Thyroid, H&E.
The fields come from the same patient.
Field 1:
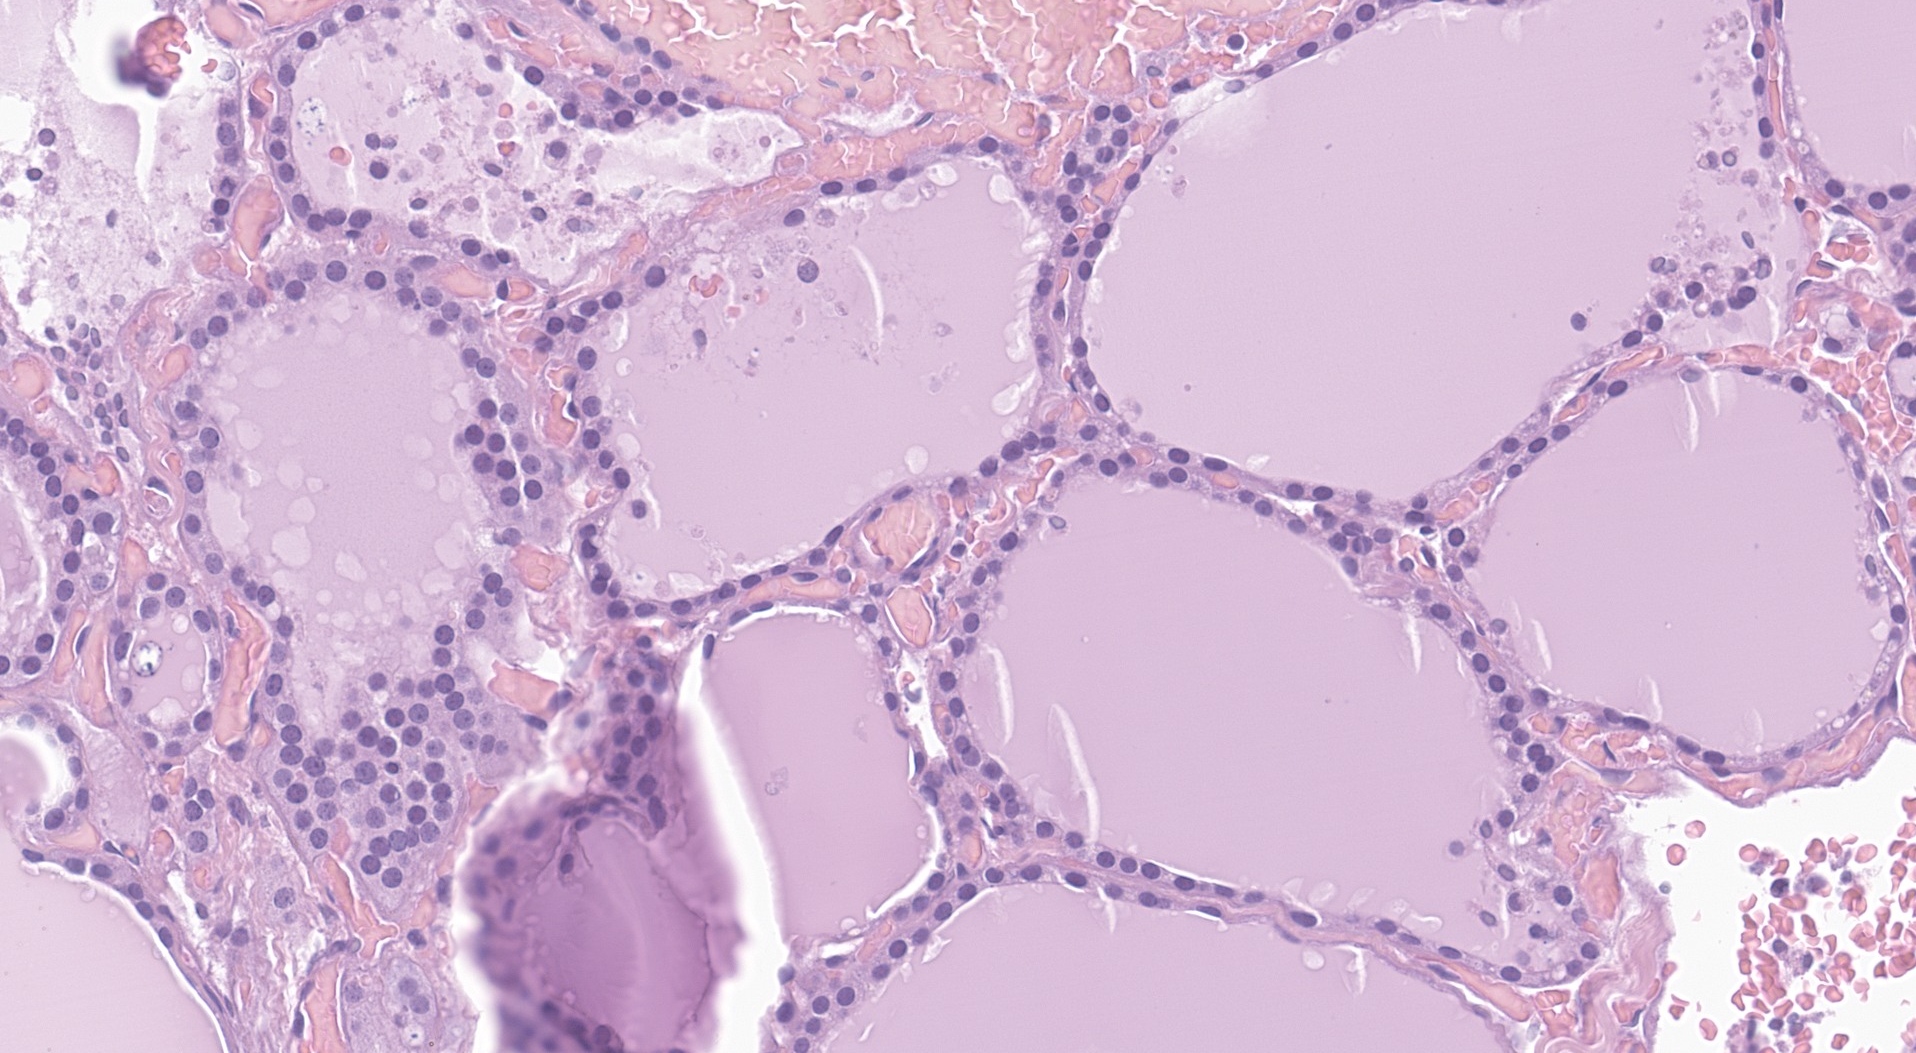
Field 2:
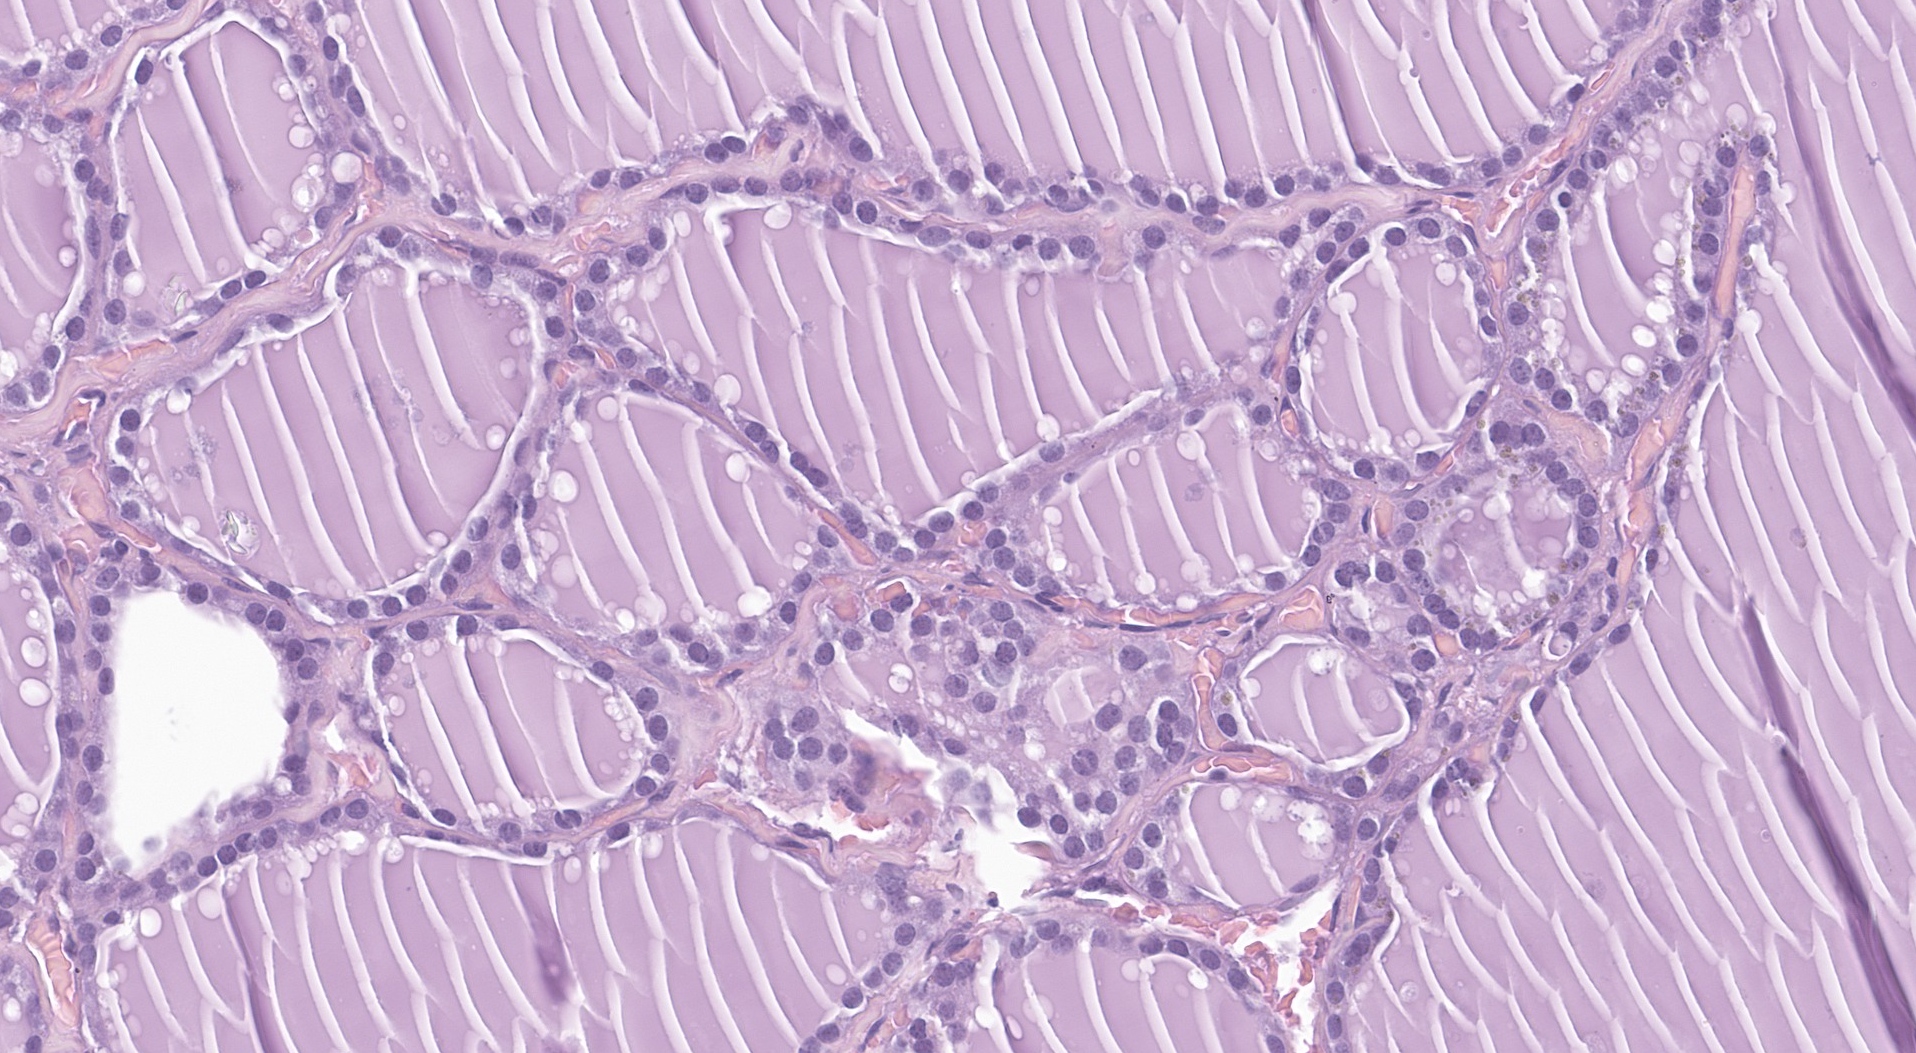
This thyroid tissue does not look like papillary carcinoma.